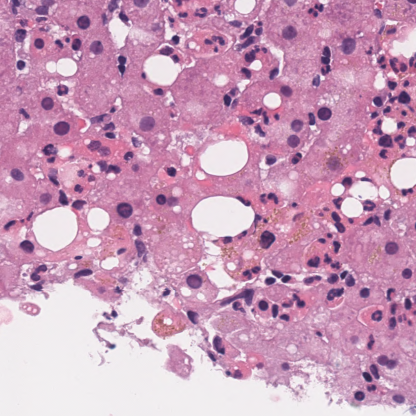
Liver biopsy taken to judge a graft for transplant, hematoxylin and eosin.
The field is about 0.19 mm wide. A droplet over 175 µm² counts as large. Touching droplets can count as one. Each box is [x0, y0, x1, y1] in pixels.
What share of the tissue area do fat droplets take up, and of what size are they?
About 7%.
A mix of large and small droplets: 3 large droplets (about 3% of the tissue) and about 30 small droplets.
The large droplets:
[31, 210, 78, 248]
[192, 199, 253, 235]
[200, 139, 249, 174]